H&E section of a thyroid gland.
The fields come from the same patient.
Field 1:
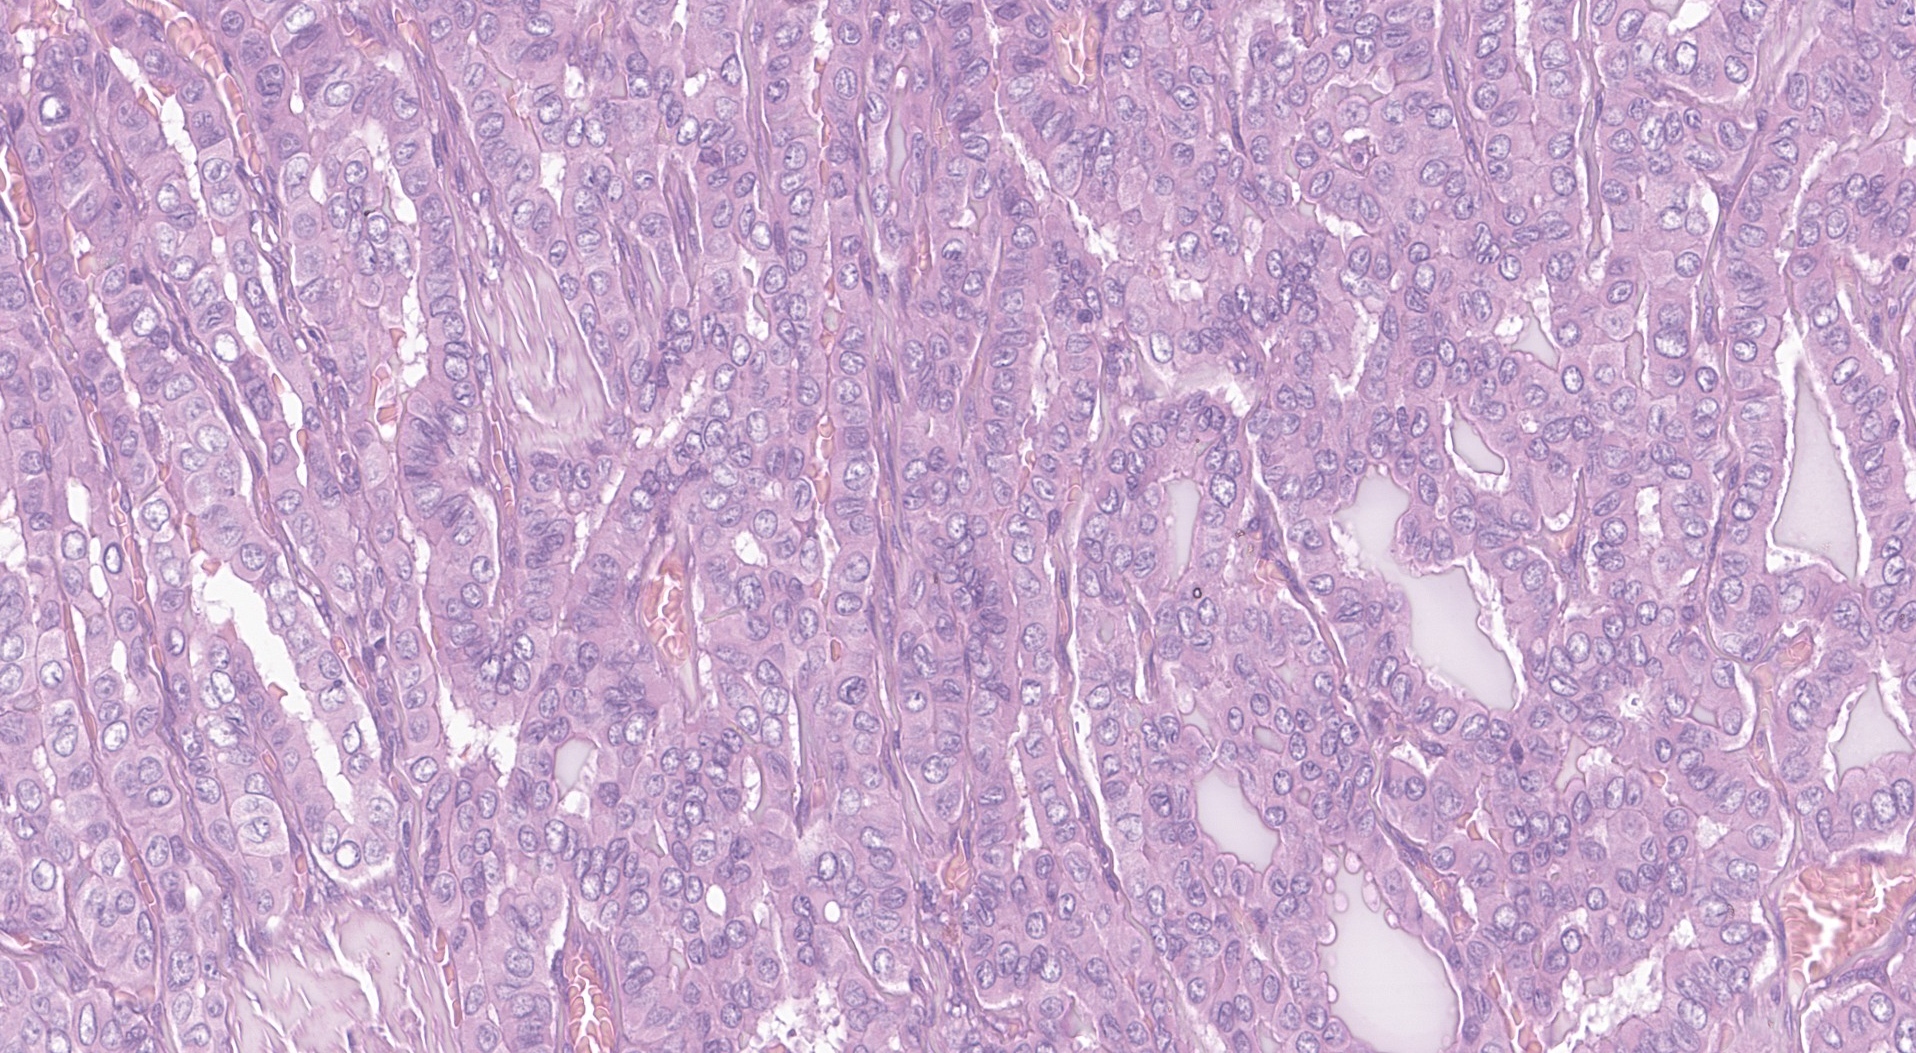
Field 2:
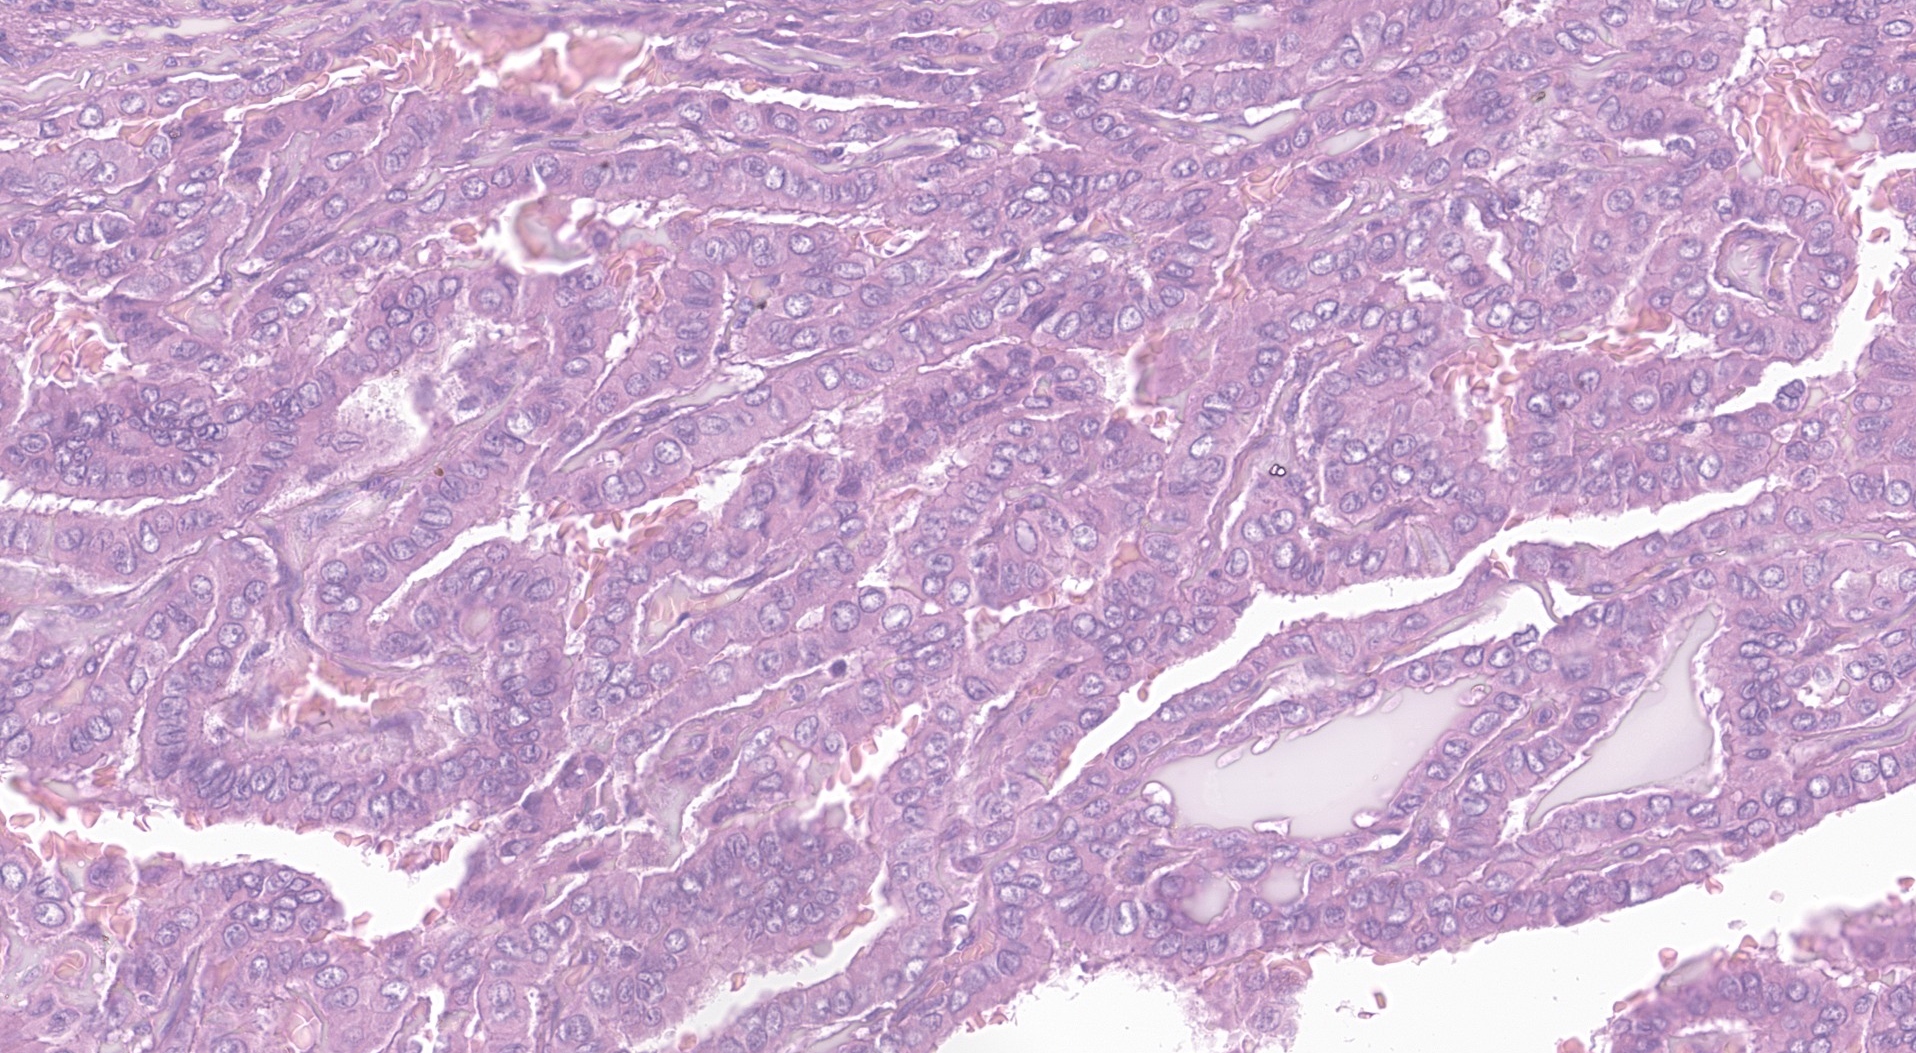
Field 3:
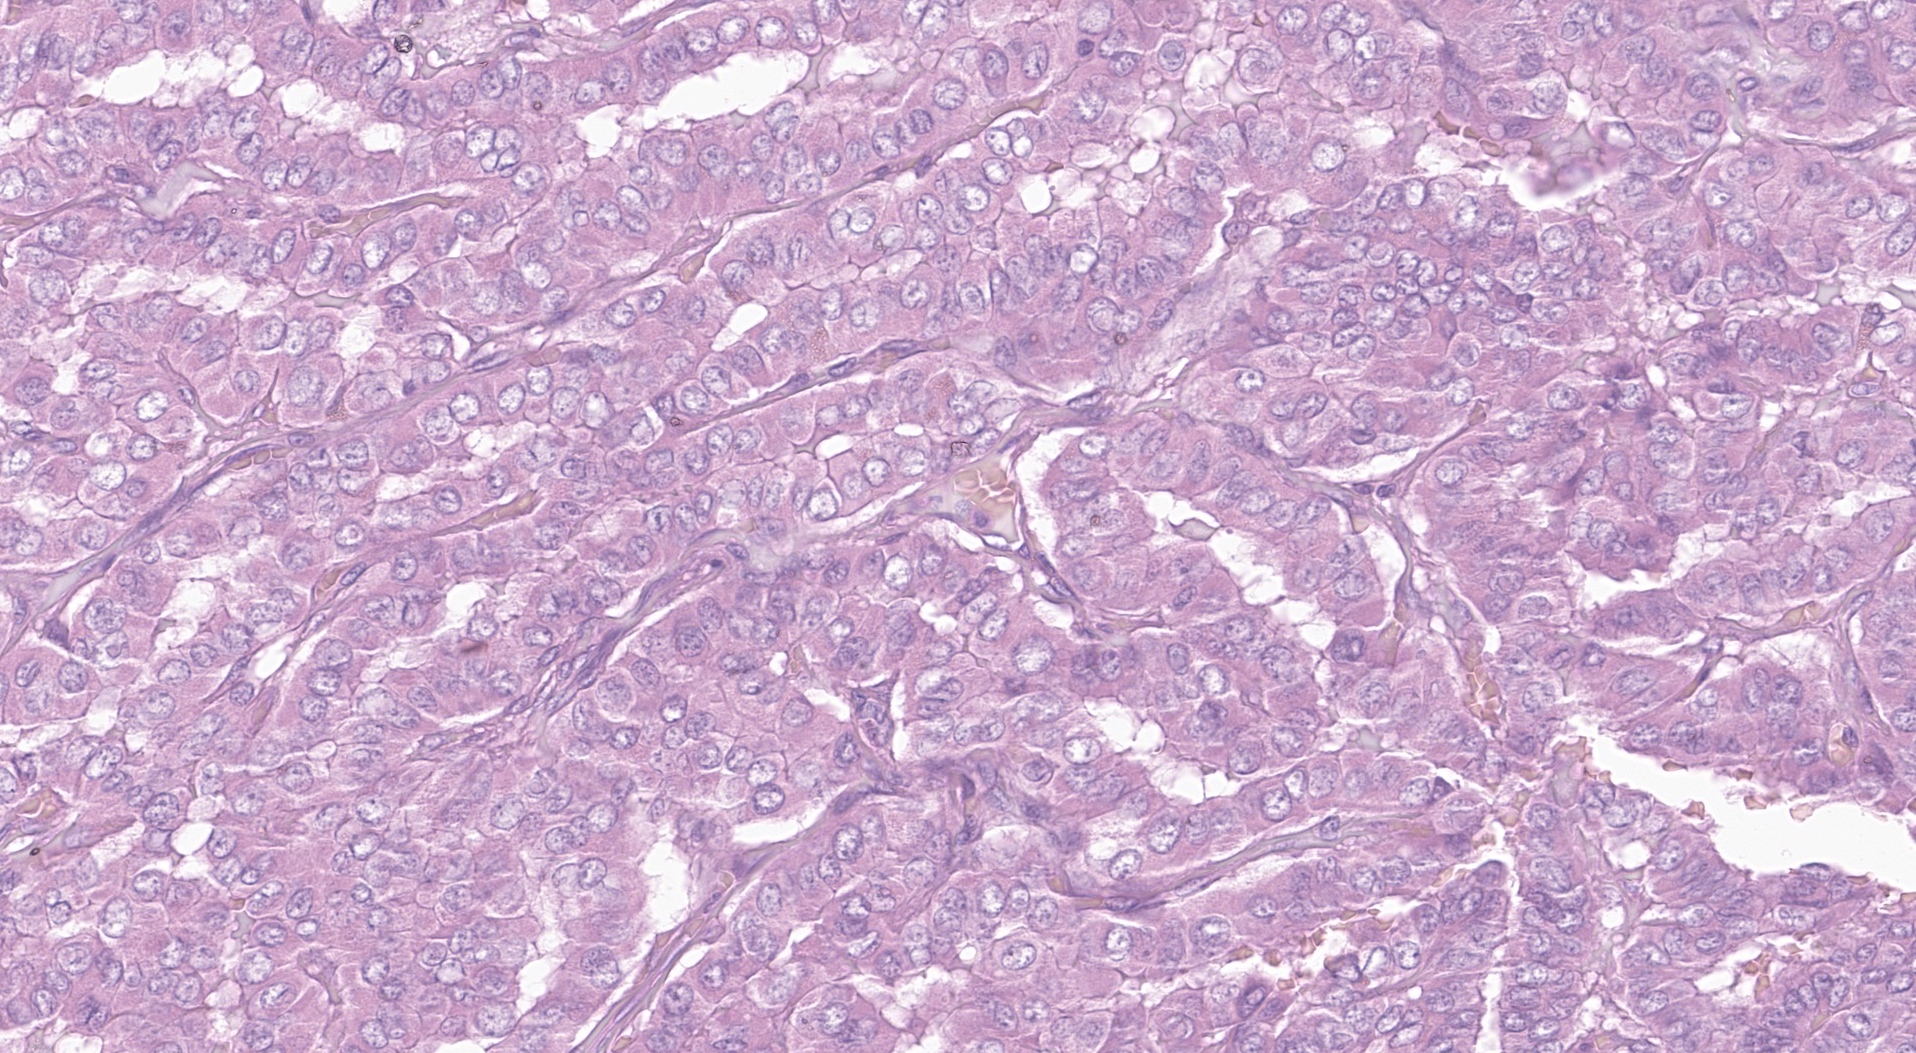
Field 1: consistent with papillary carcinoma.
Field 2: consistent with papillary carcinoma.
Field 3: consistent with papillary carcinoma.